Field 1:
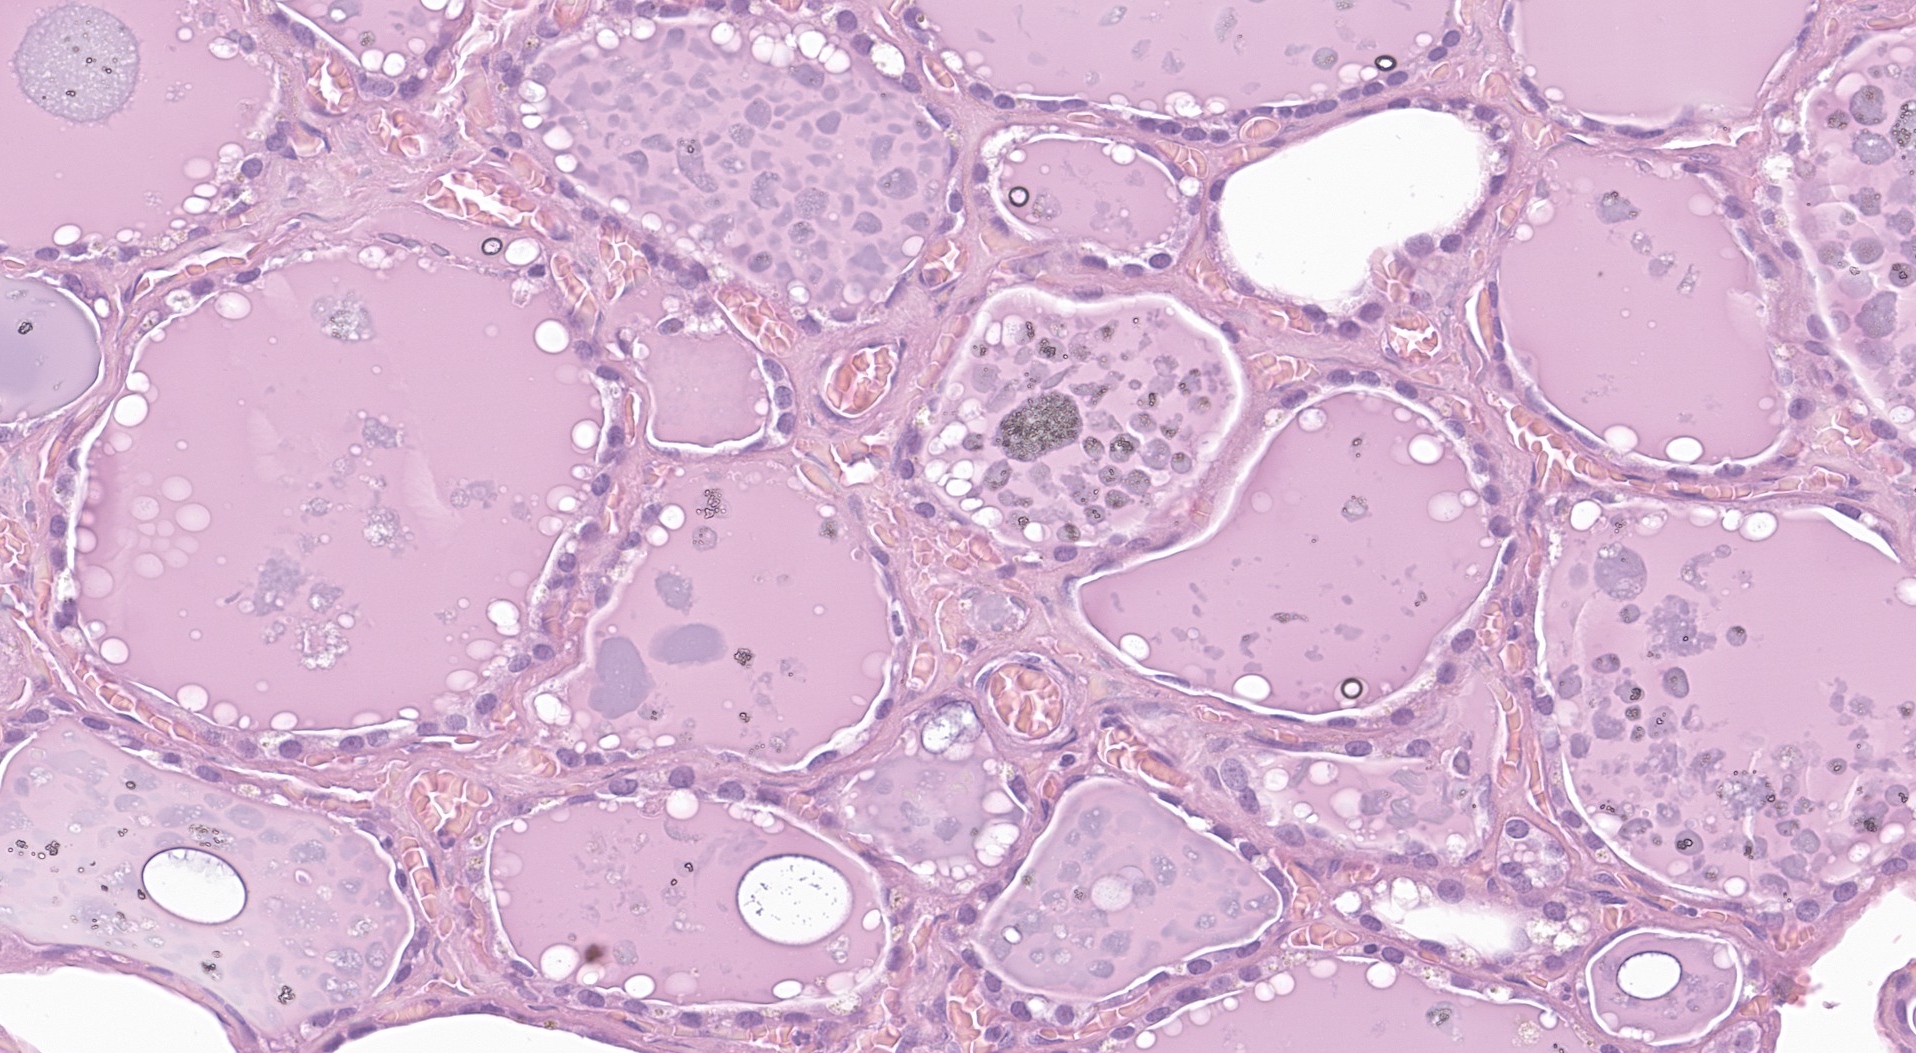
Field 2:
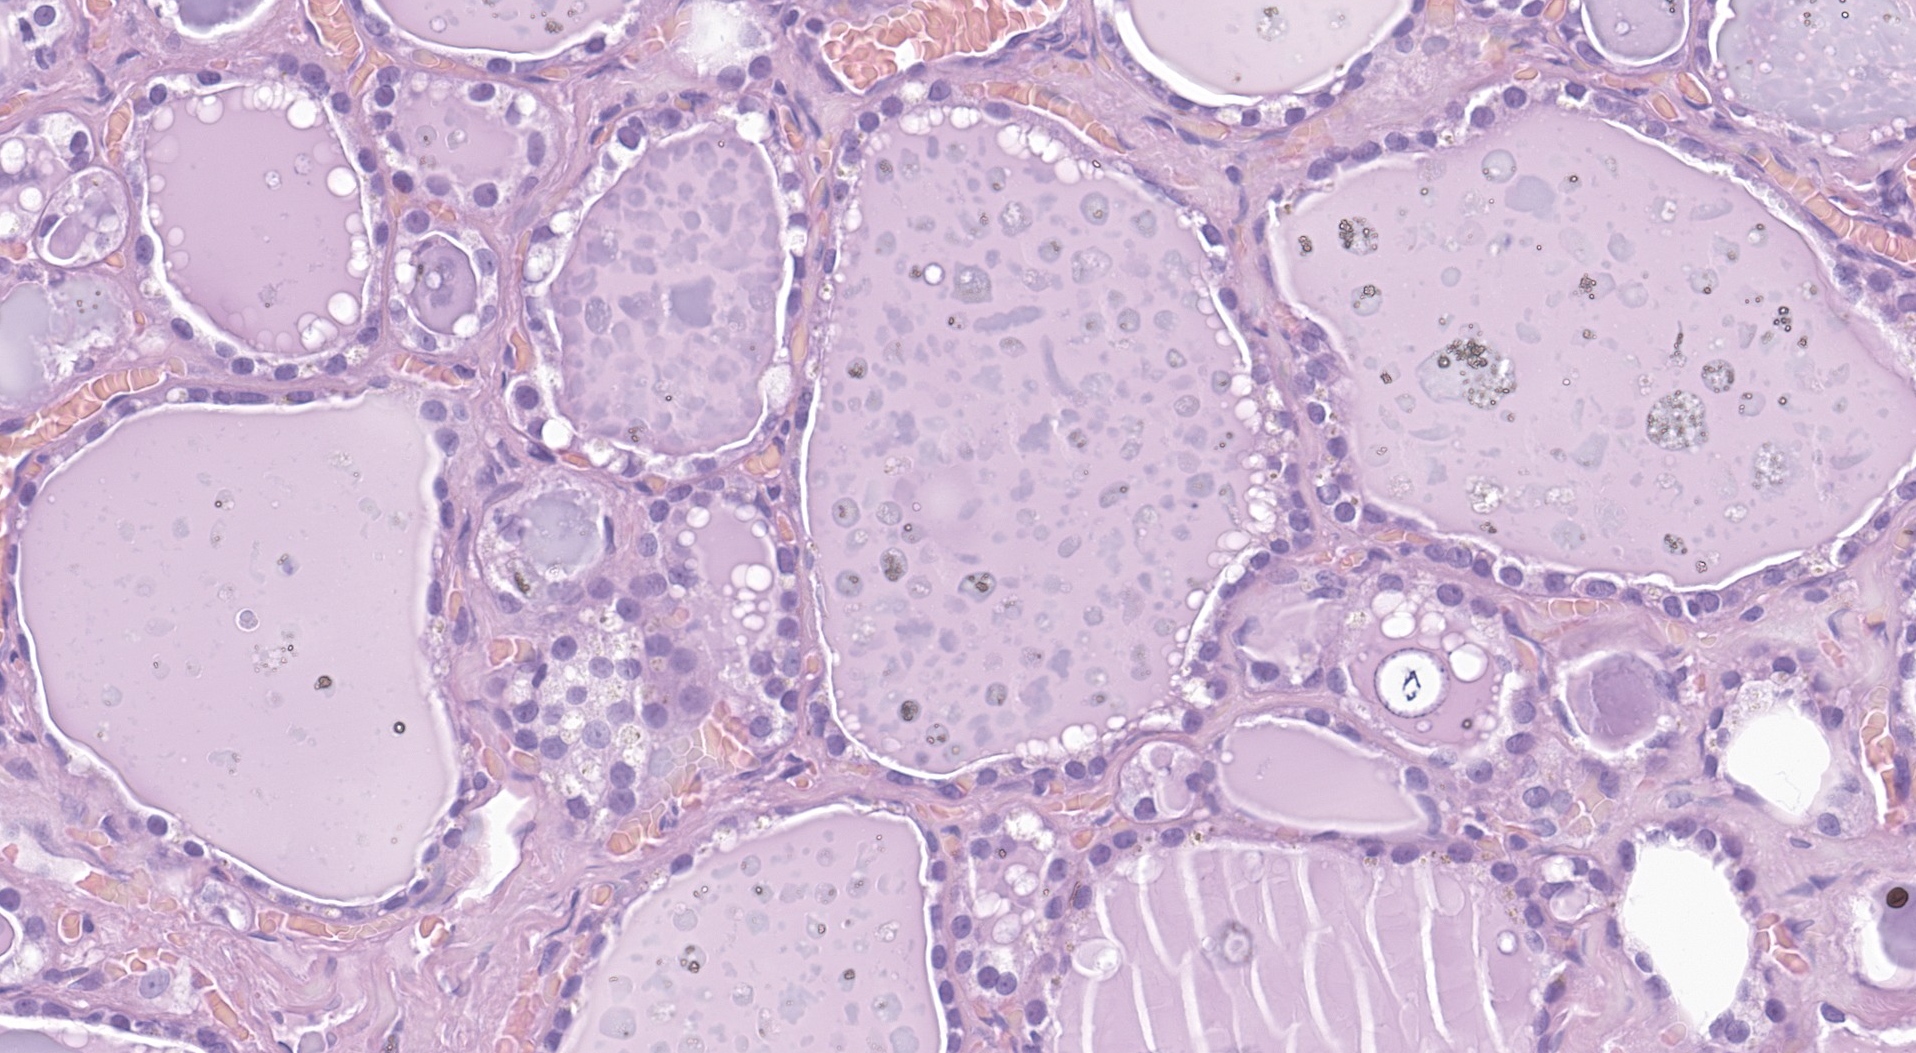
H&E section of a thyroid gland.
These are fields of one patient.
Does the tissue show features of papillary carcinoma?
No. Features of papillary thyroid carcinoma are not seen.